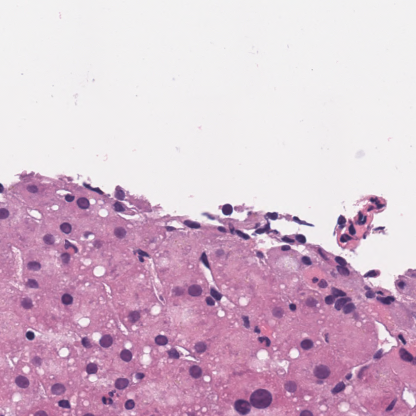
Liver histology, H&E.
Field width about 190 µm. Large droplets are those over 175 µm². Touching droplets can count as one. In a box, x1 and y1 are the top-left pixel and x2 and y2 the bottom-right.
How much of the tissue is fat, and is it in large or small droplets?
About 1.7%.
Only small droplets, about 25 in all.